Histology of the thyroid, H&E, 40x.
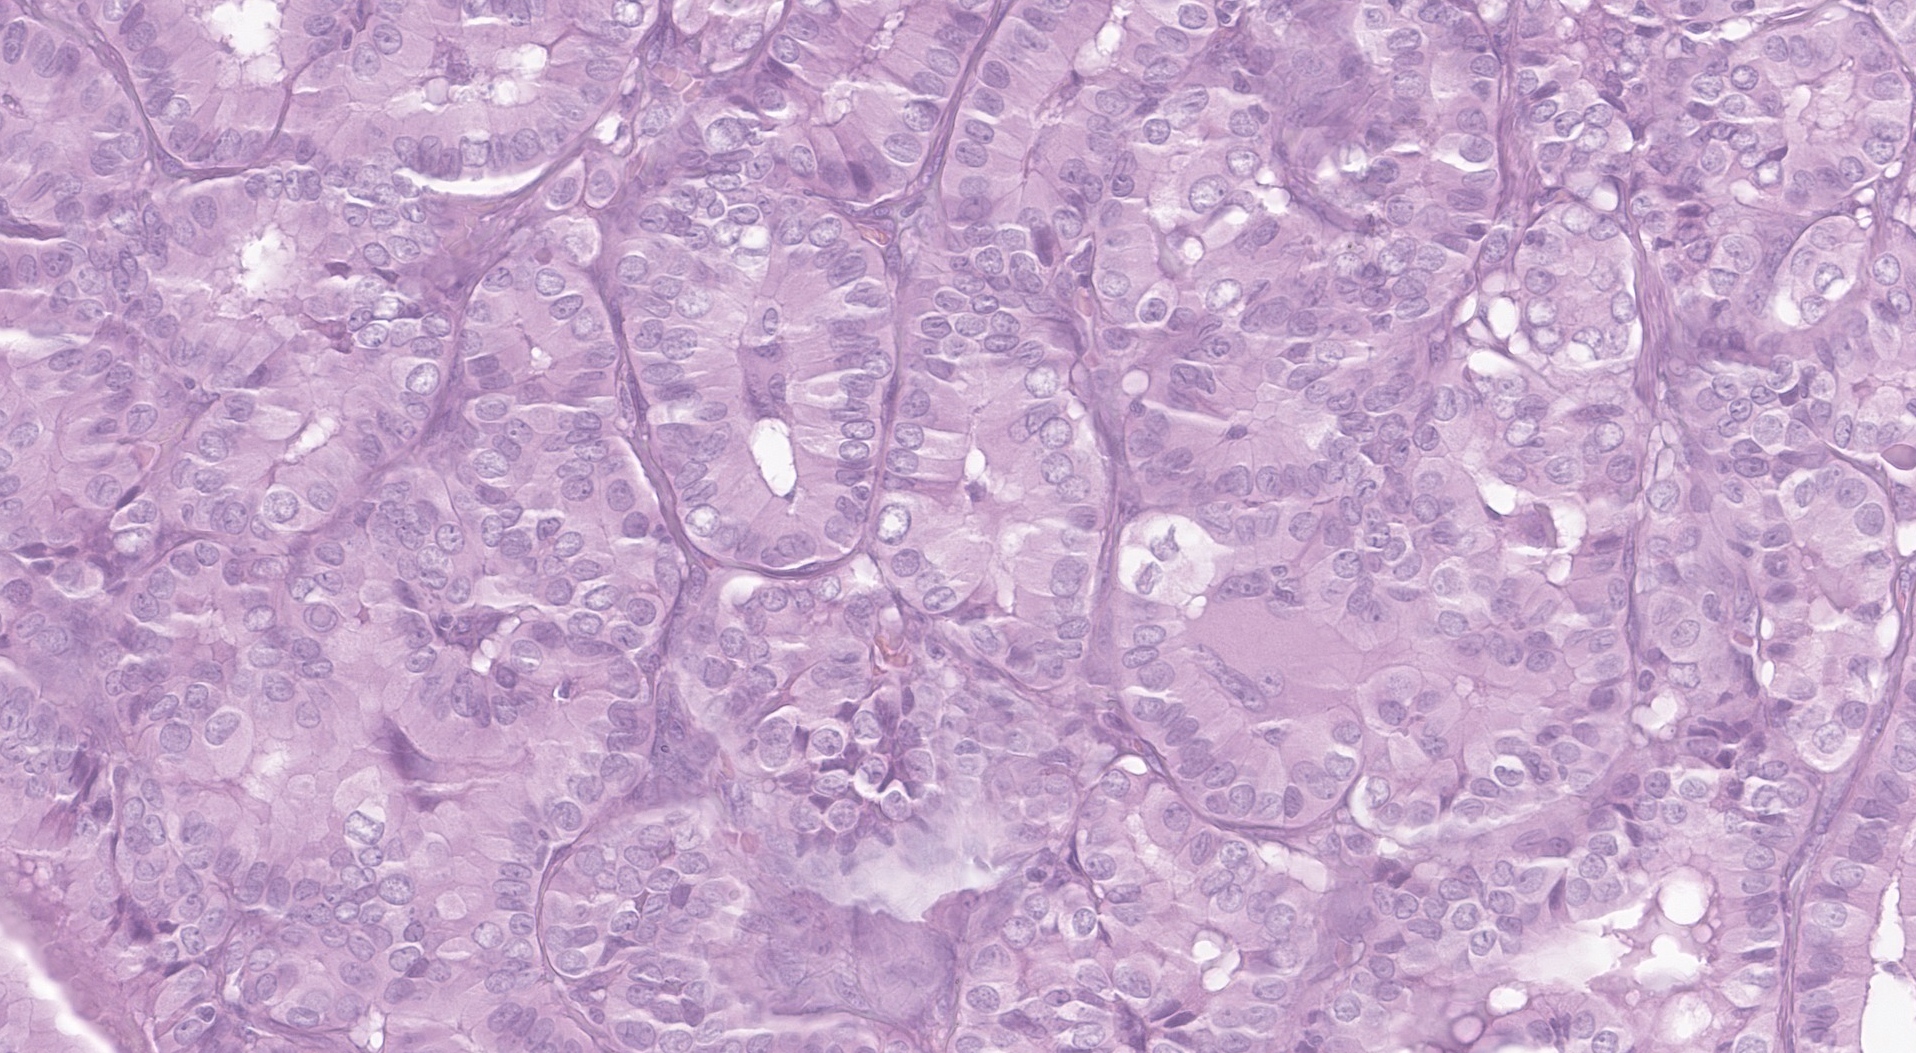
The findings are consistent with papillary carcinoma of the thyroid.